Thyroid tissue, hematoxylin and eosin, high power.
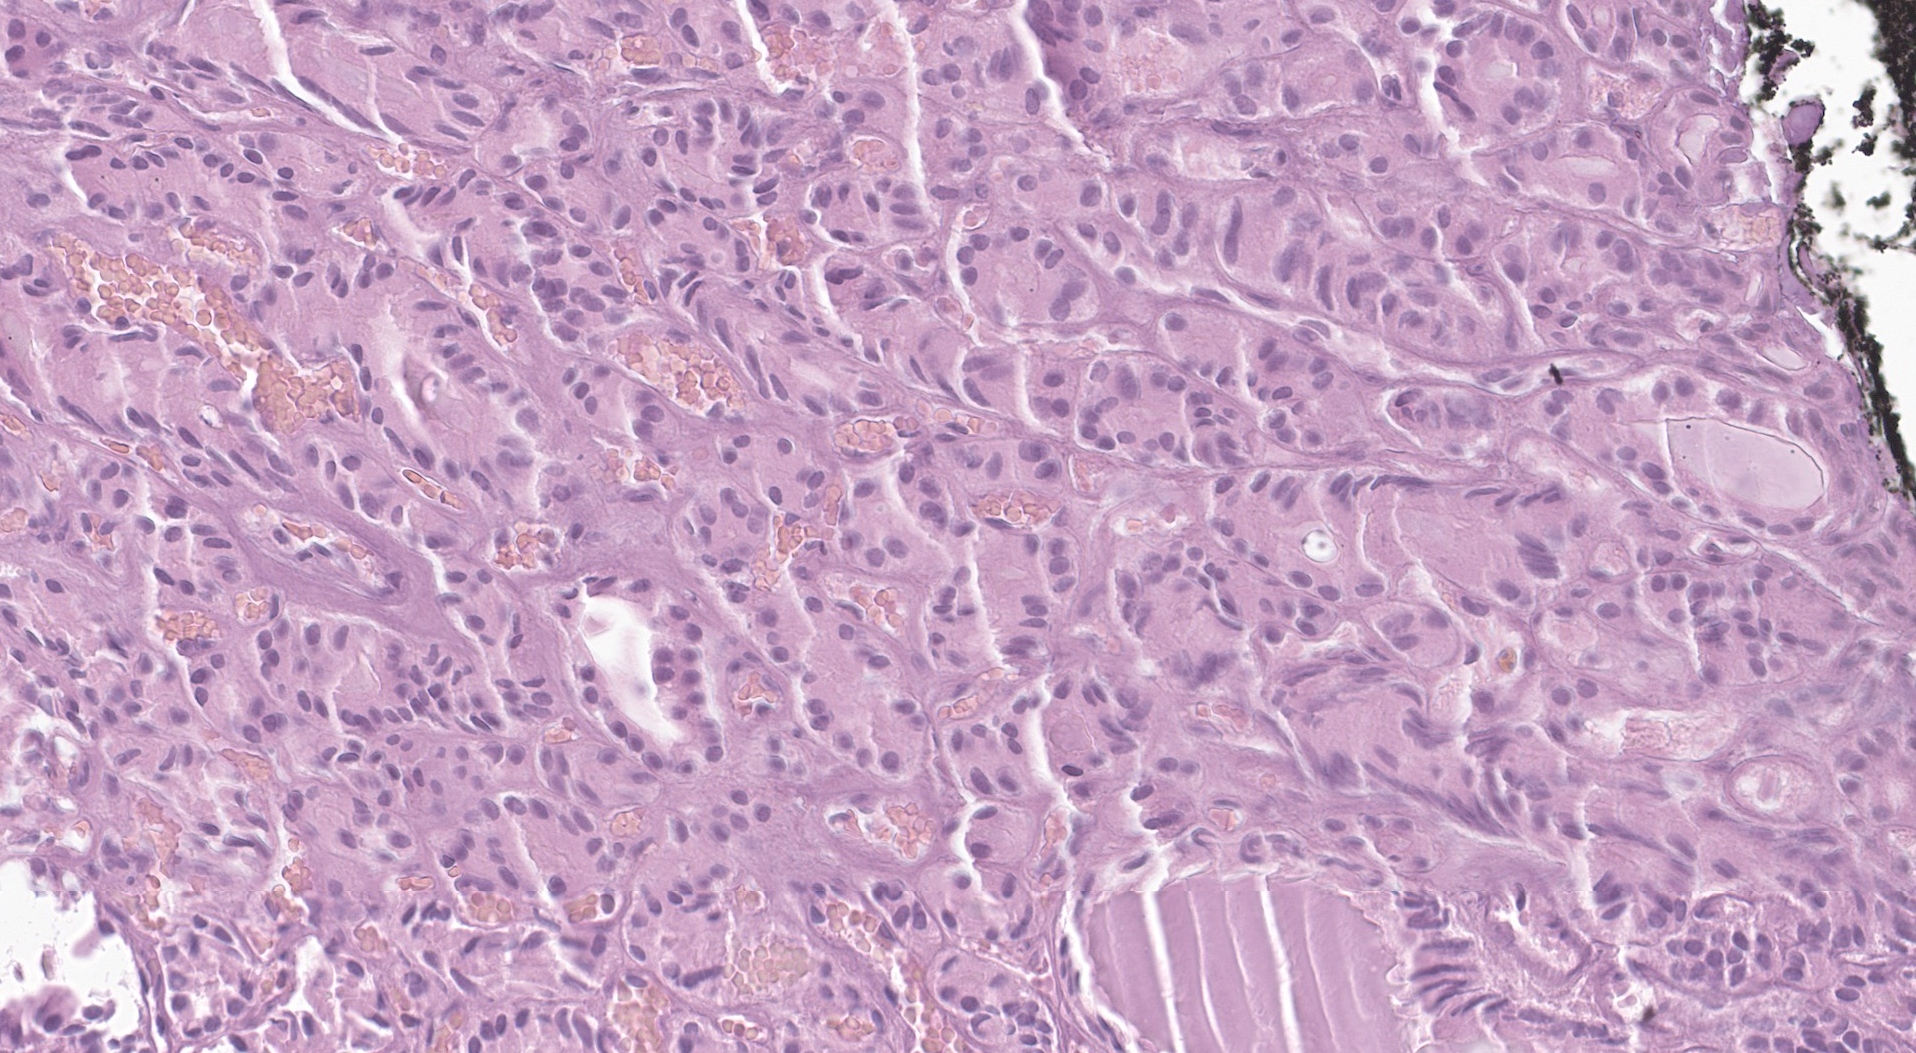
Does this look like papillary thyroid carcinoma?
No. Features of papillary thyroid carcinoma are not seen.